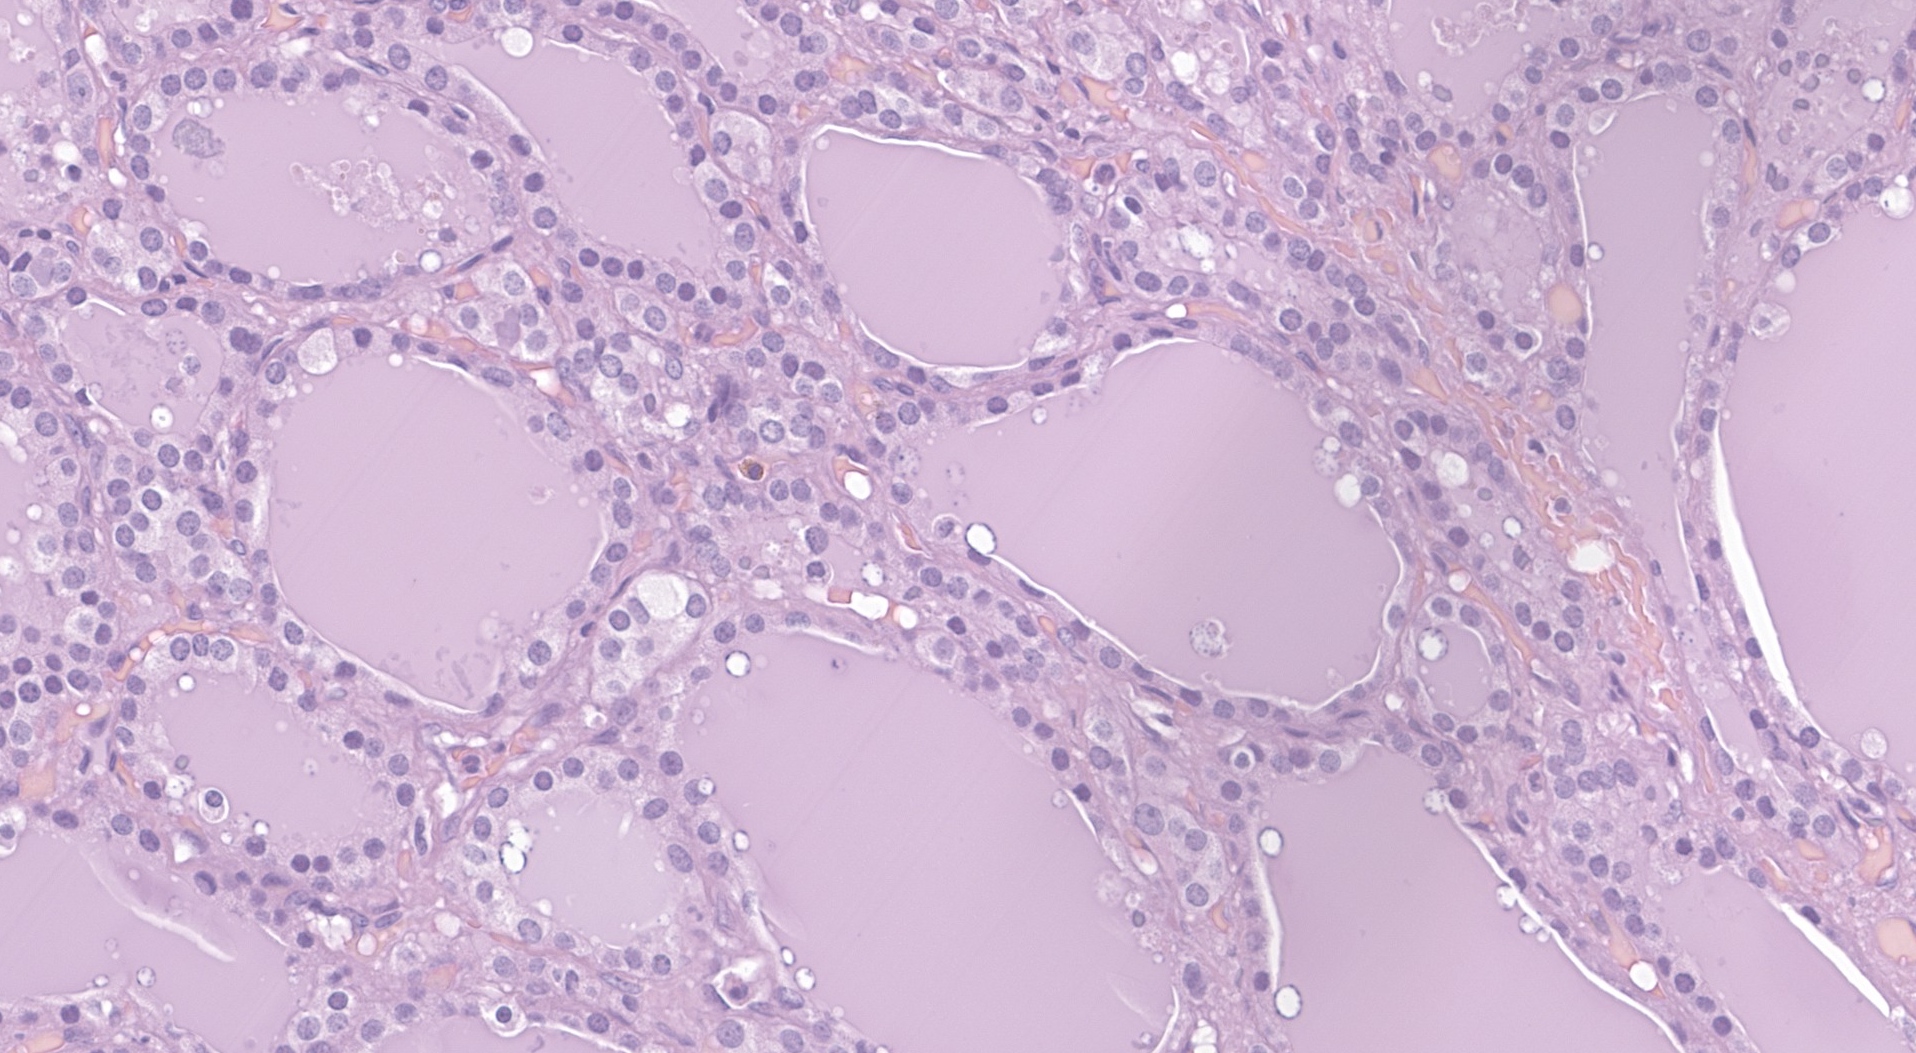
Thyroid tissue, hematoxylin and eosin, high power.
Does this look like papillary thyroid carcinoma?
No. Features of papillary thyroid carcinoma are not seen.